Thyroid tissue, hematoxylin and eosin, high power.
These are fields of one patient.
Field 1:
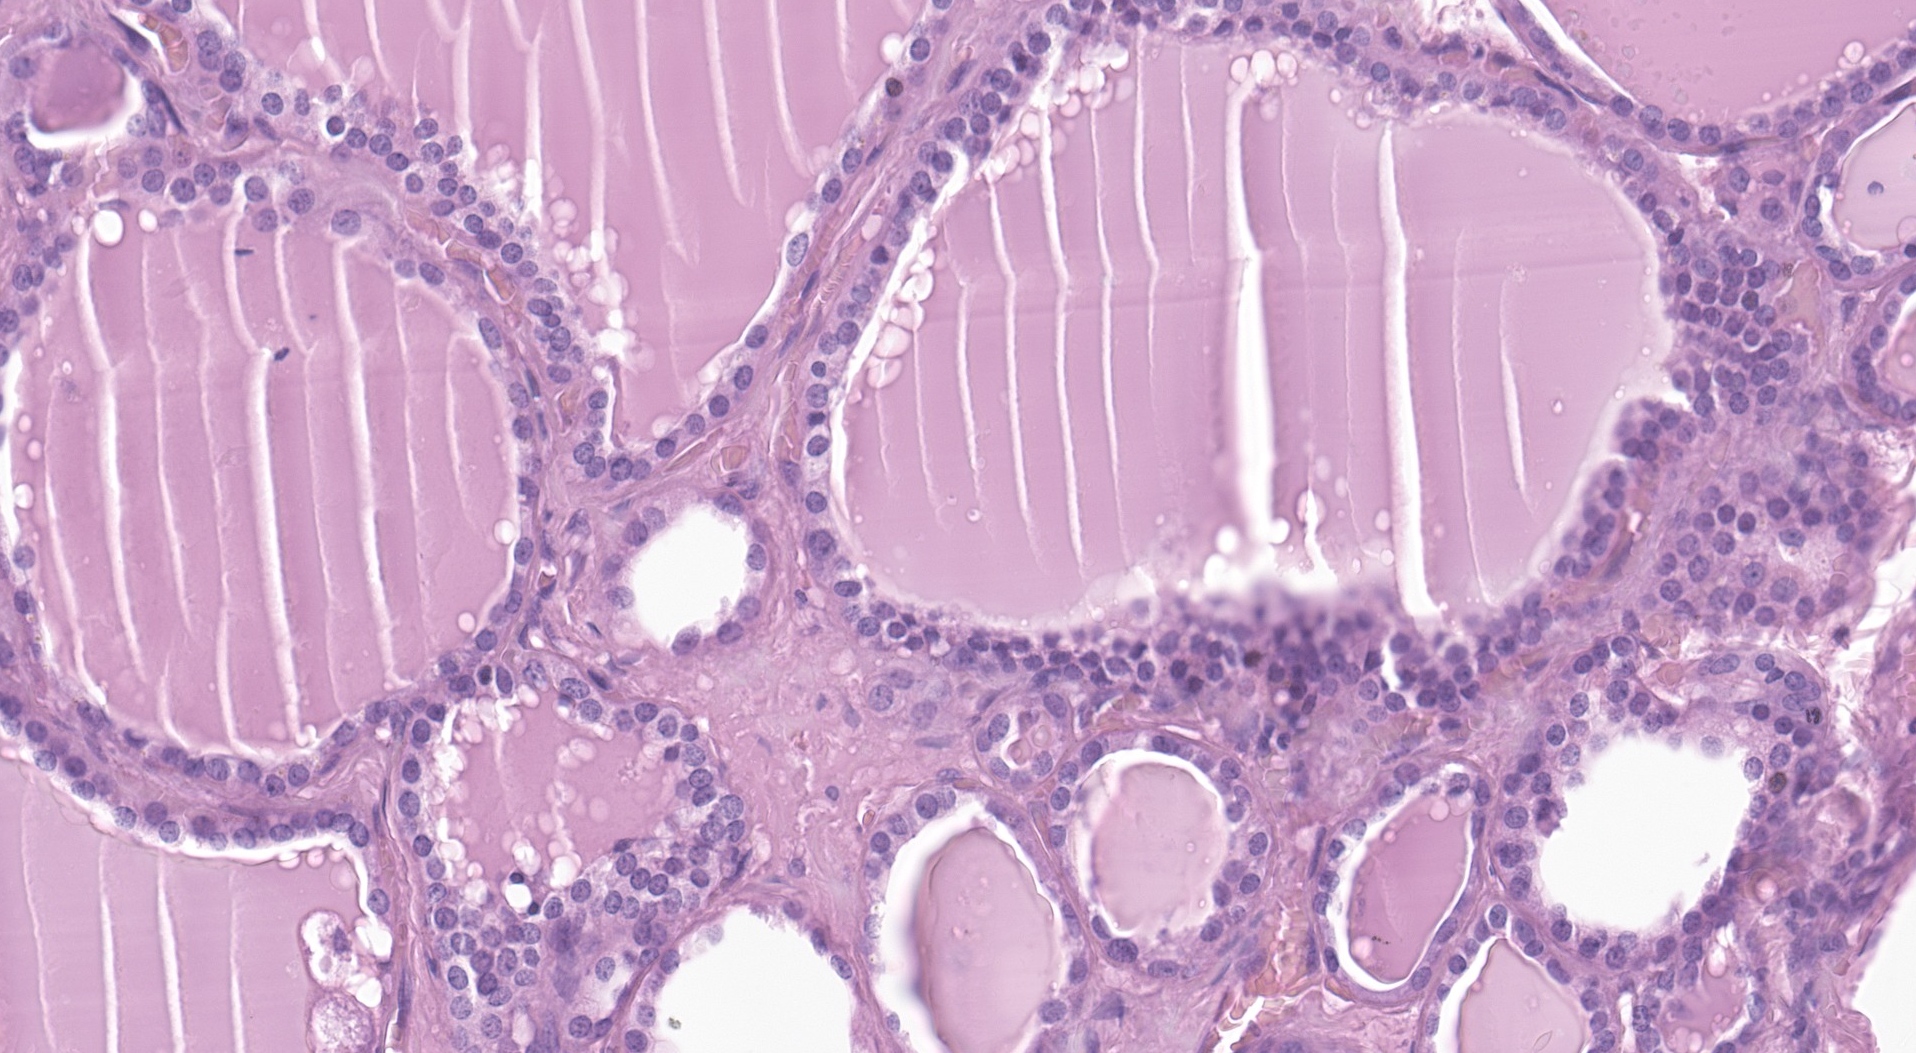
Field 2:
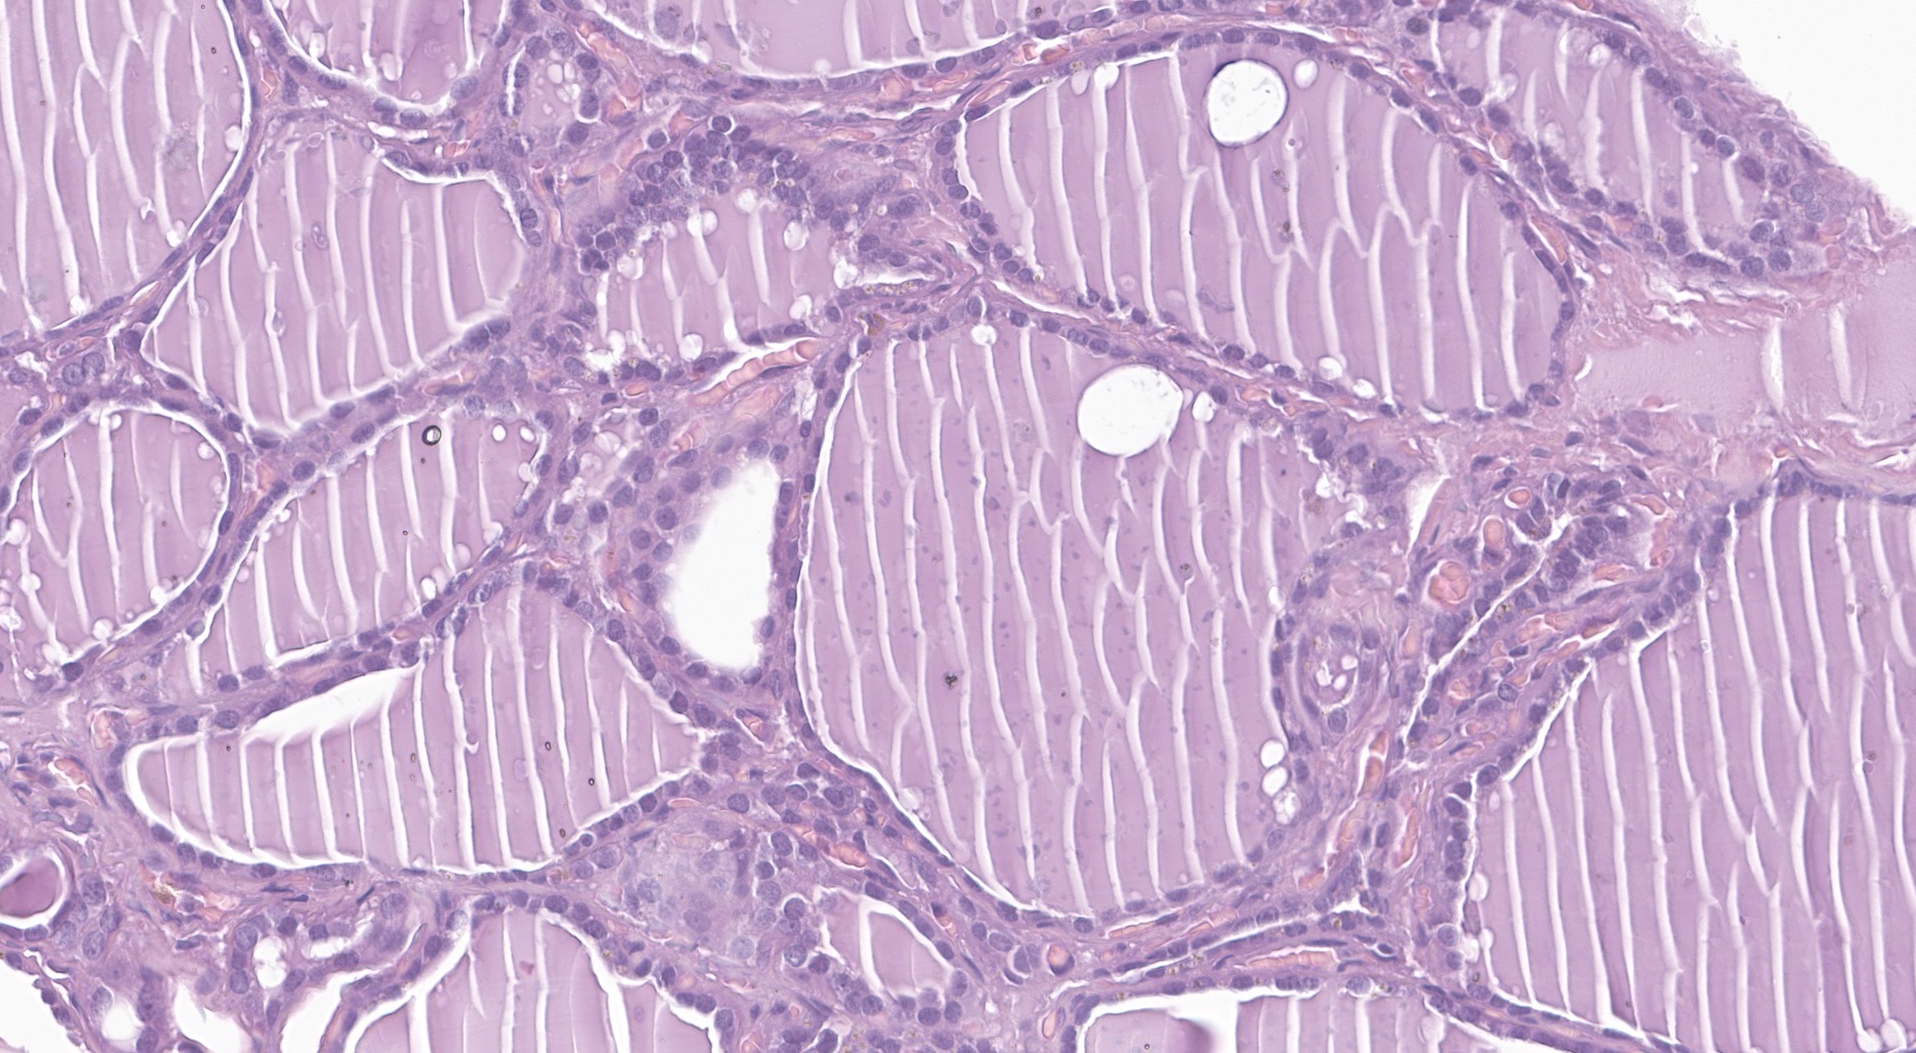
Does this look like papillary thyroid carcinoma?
No. There are no features of papillary thyroid carcinoma.